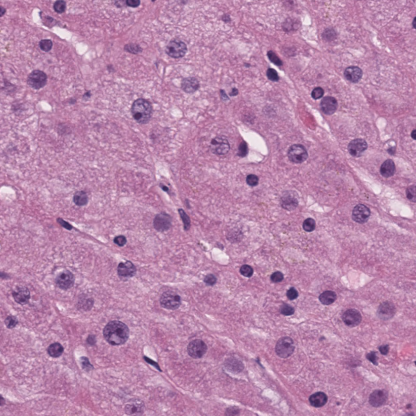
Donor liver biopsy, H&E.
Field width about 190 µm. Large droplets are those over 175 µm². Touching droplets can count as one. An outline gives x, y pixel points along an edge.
No fat droplets are marked in this field.